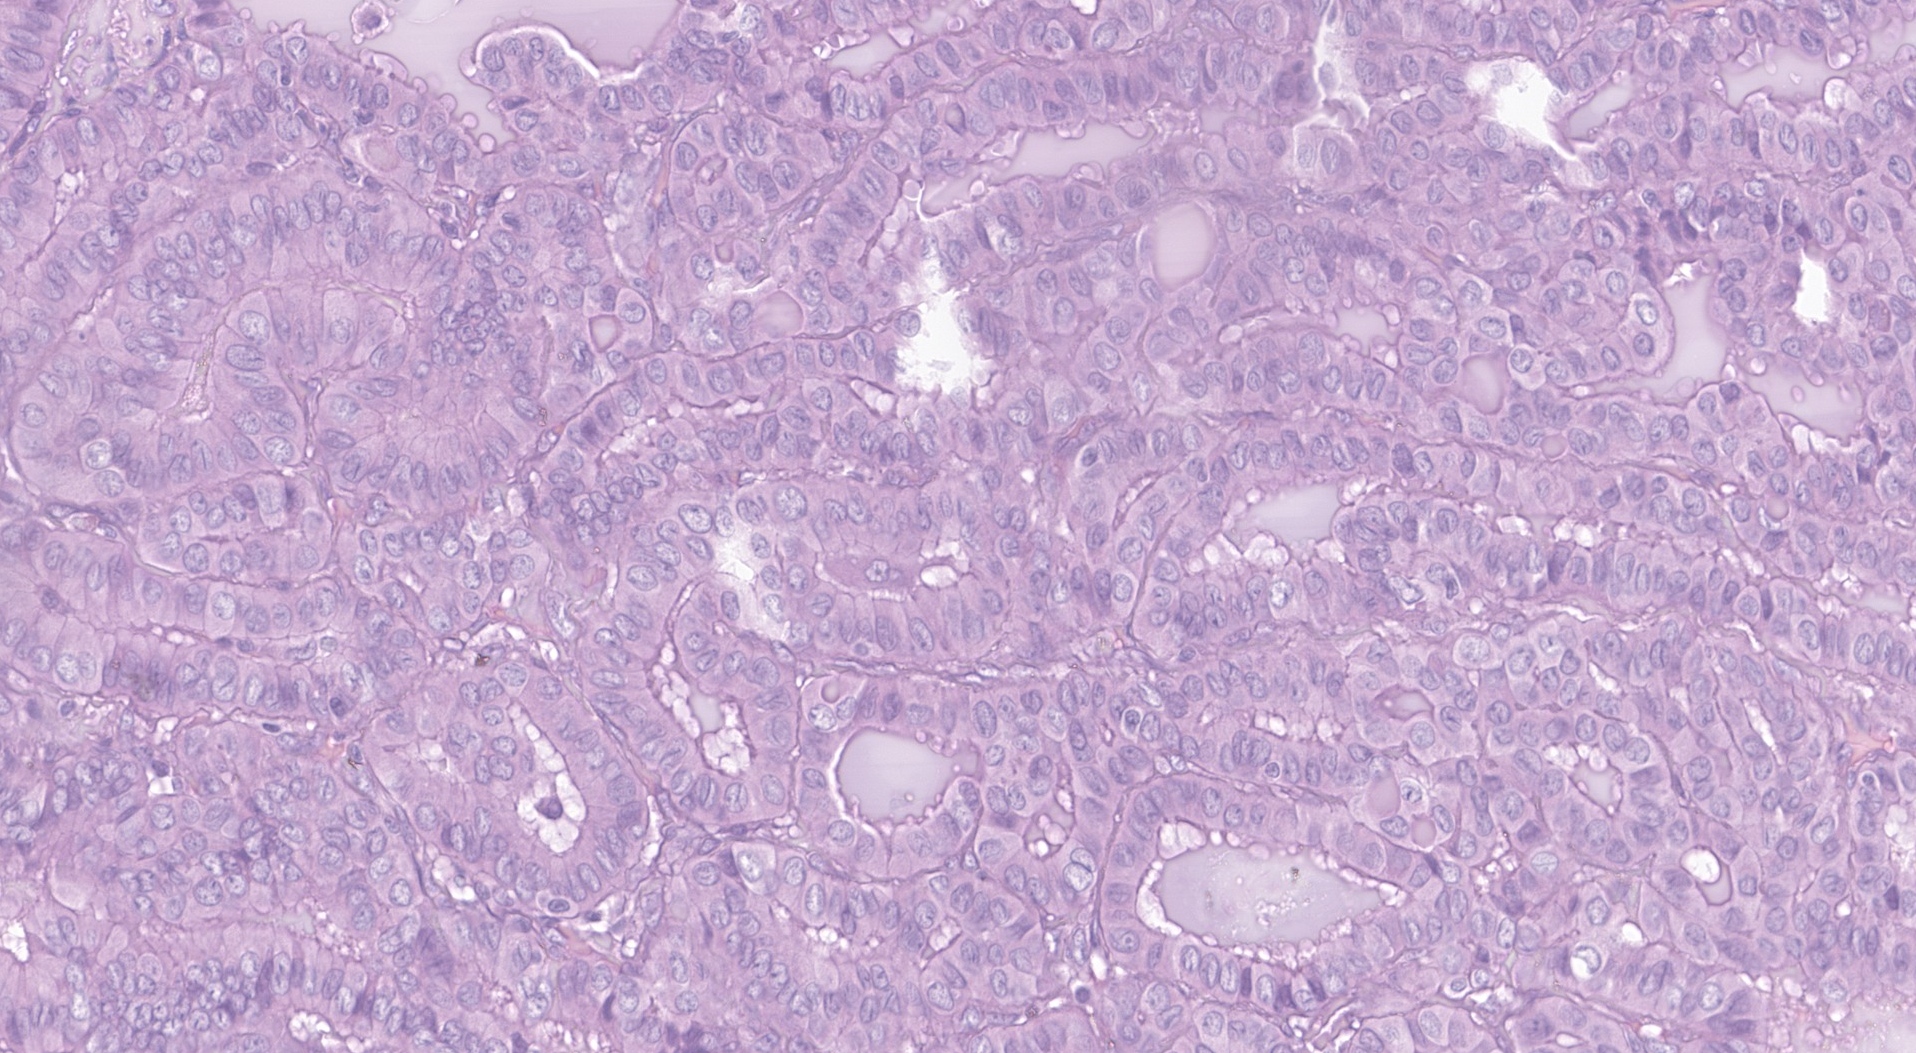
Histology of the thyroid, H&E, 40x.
Microscopy: features of papillary thyroid carcinoma.